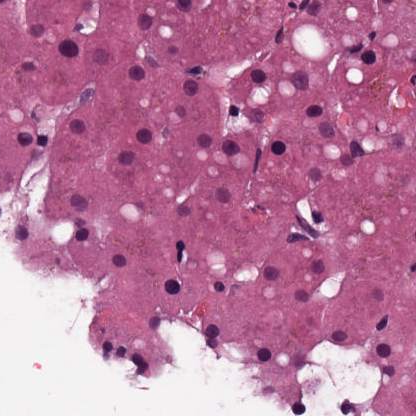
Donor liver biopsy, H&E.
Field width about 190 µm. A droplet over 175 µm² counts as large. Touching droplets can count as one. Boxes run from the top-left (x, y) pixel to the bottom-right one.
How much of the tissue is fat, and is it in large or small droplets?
About 4%.
Mostly small droplets by area: 1 large droplet (about 0.6% of the tissue) and about 45 small droplets.